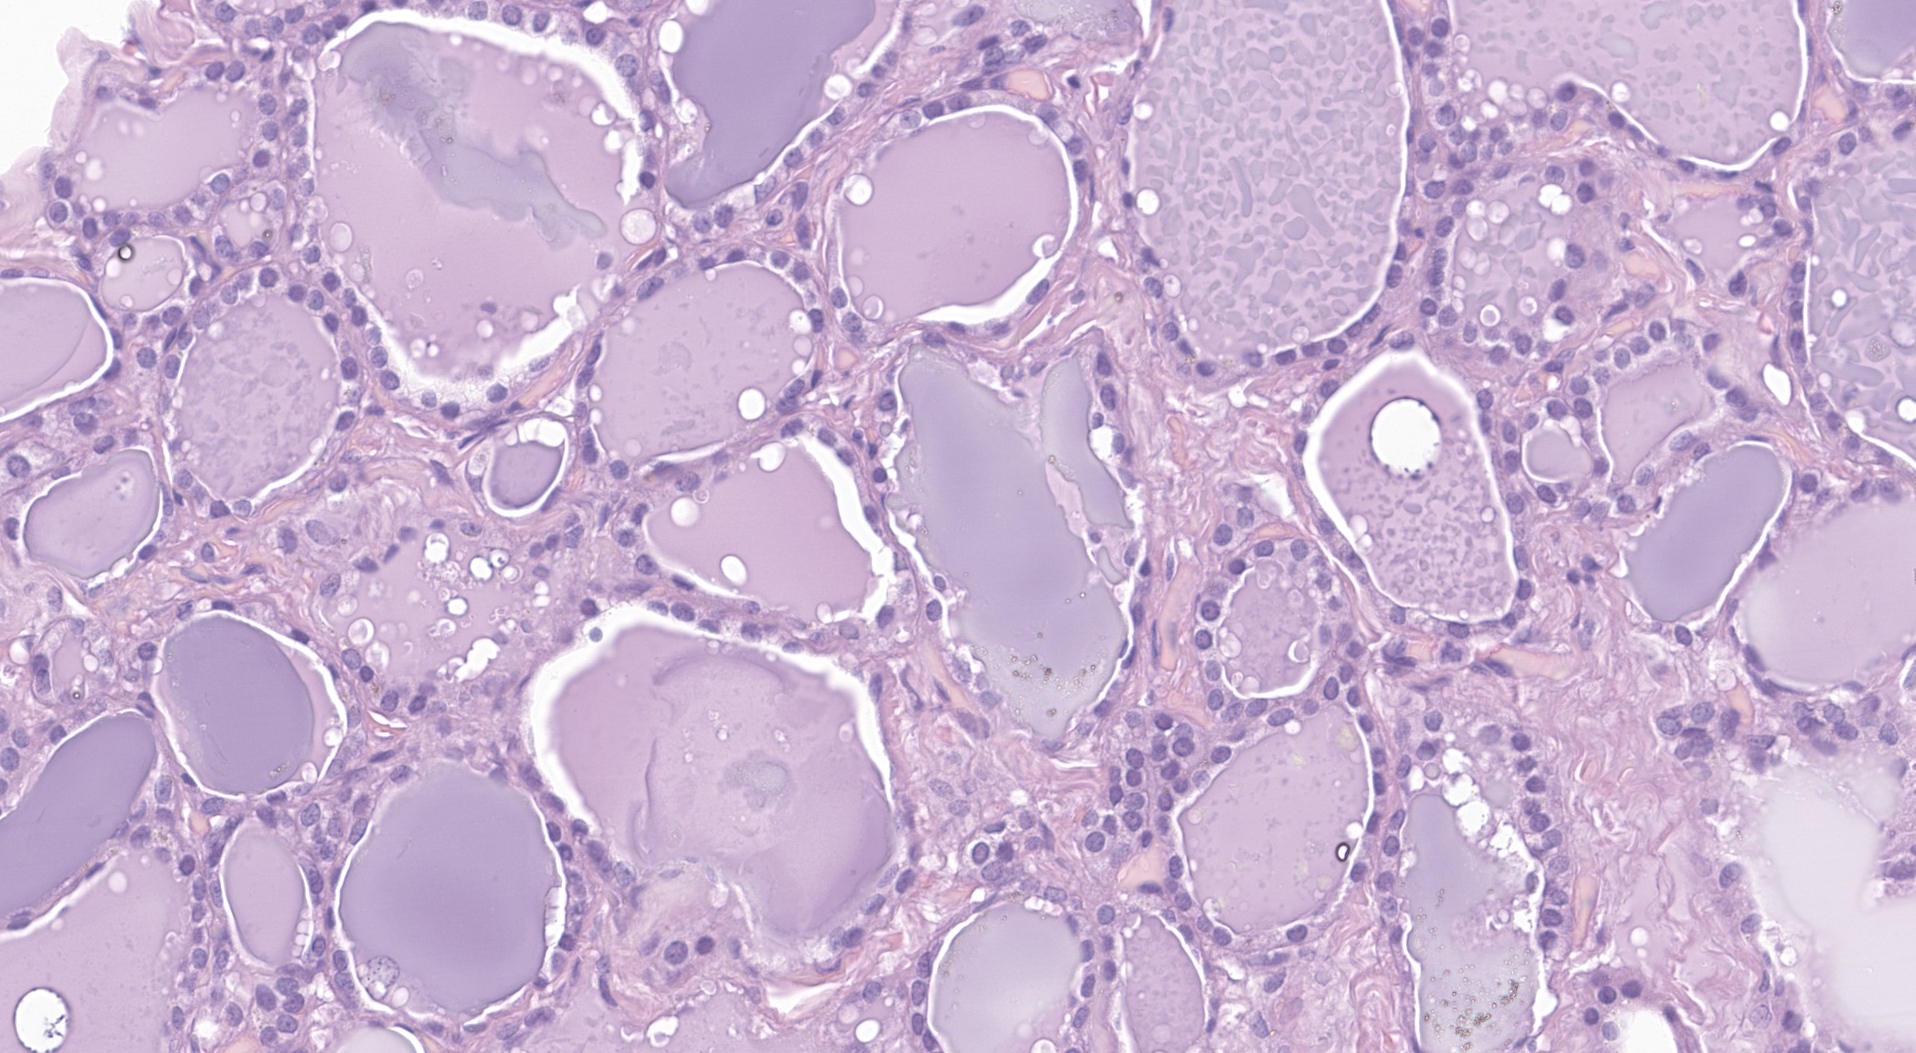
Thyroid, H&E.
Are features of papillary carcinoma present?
No. There are no features of papillary thyroid carcinoma.